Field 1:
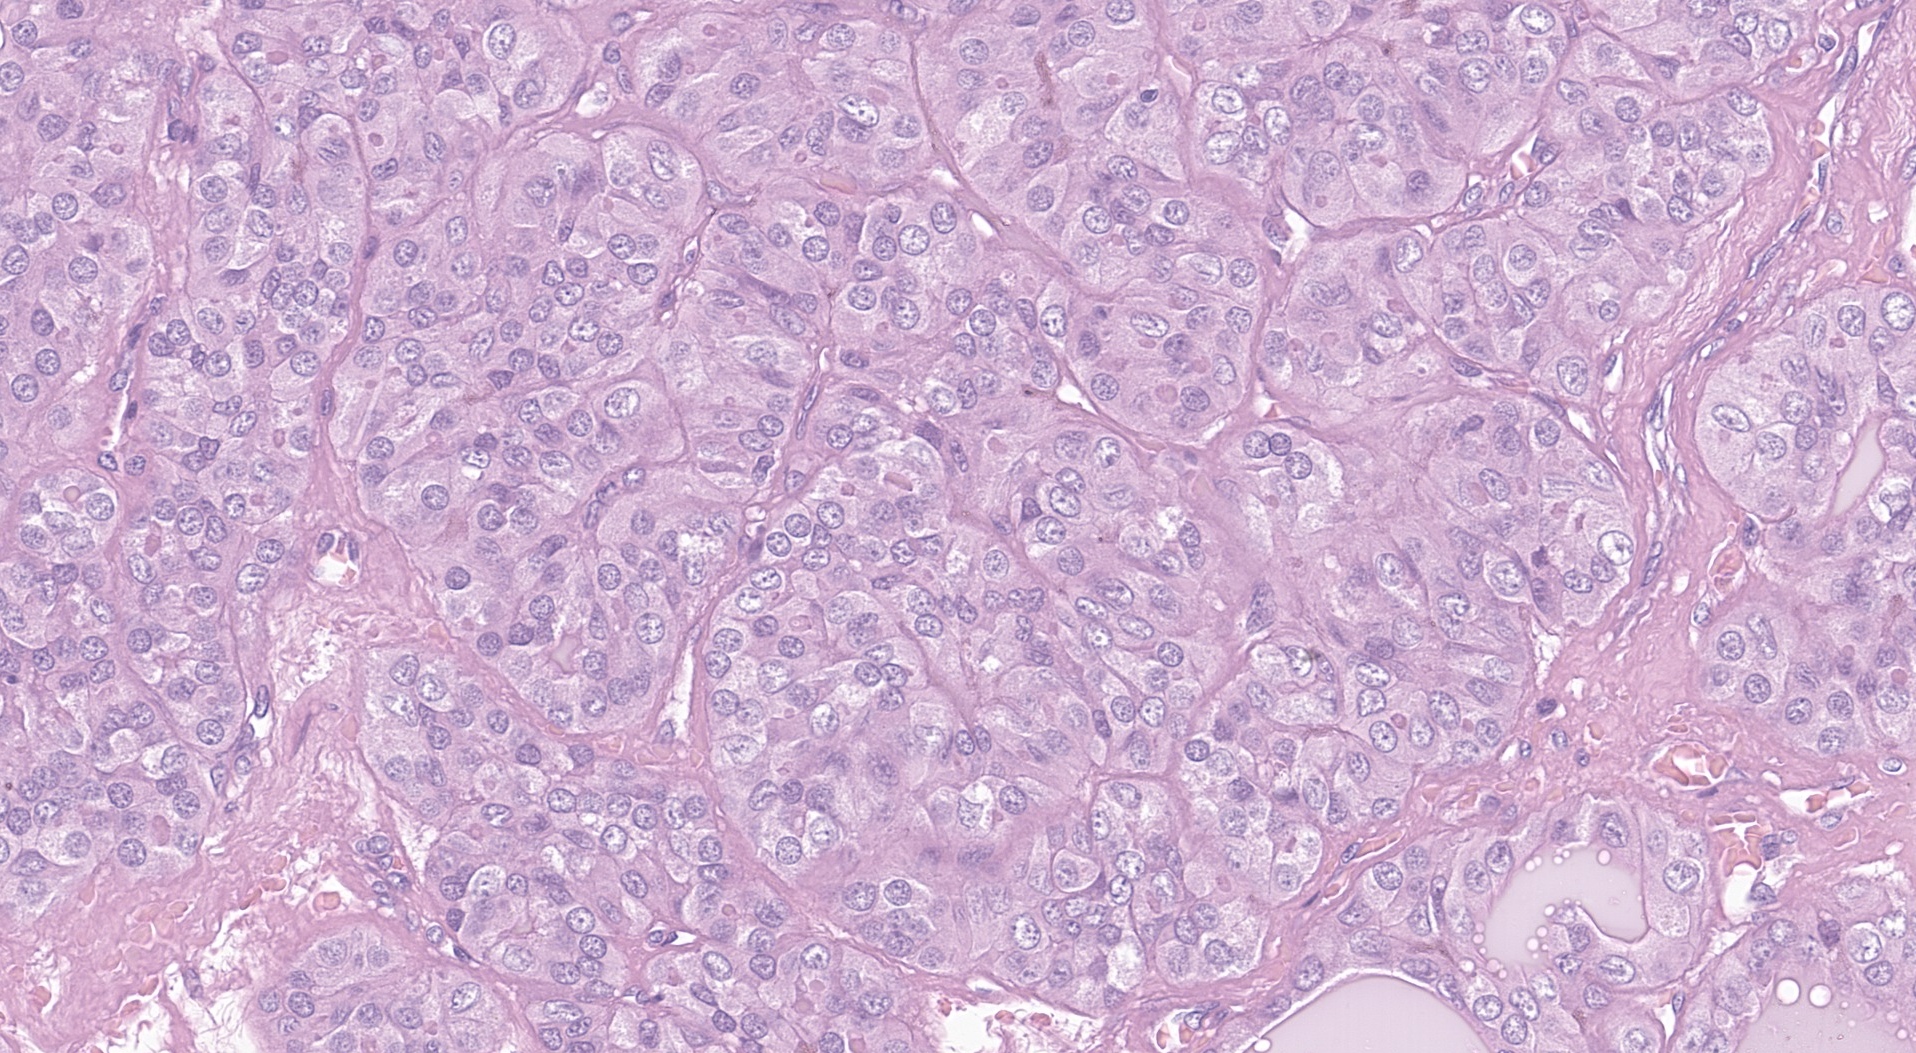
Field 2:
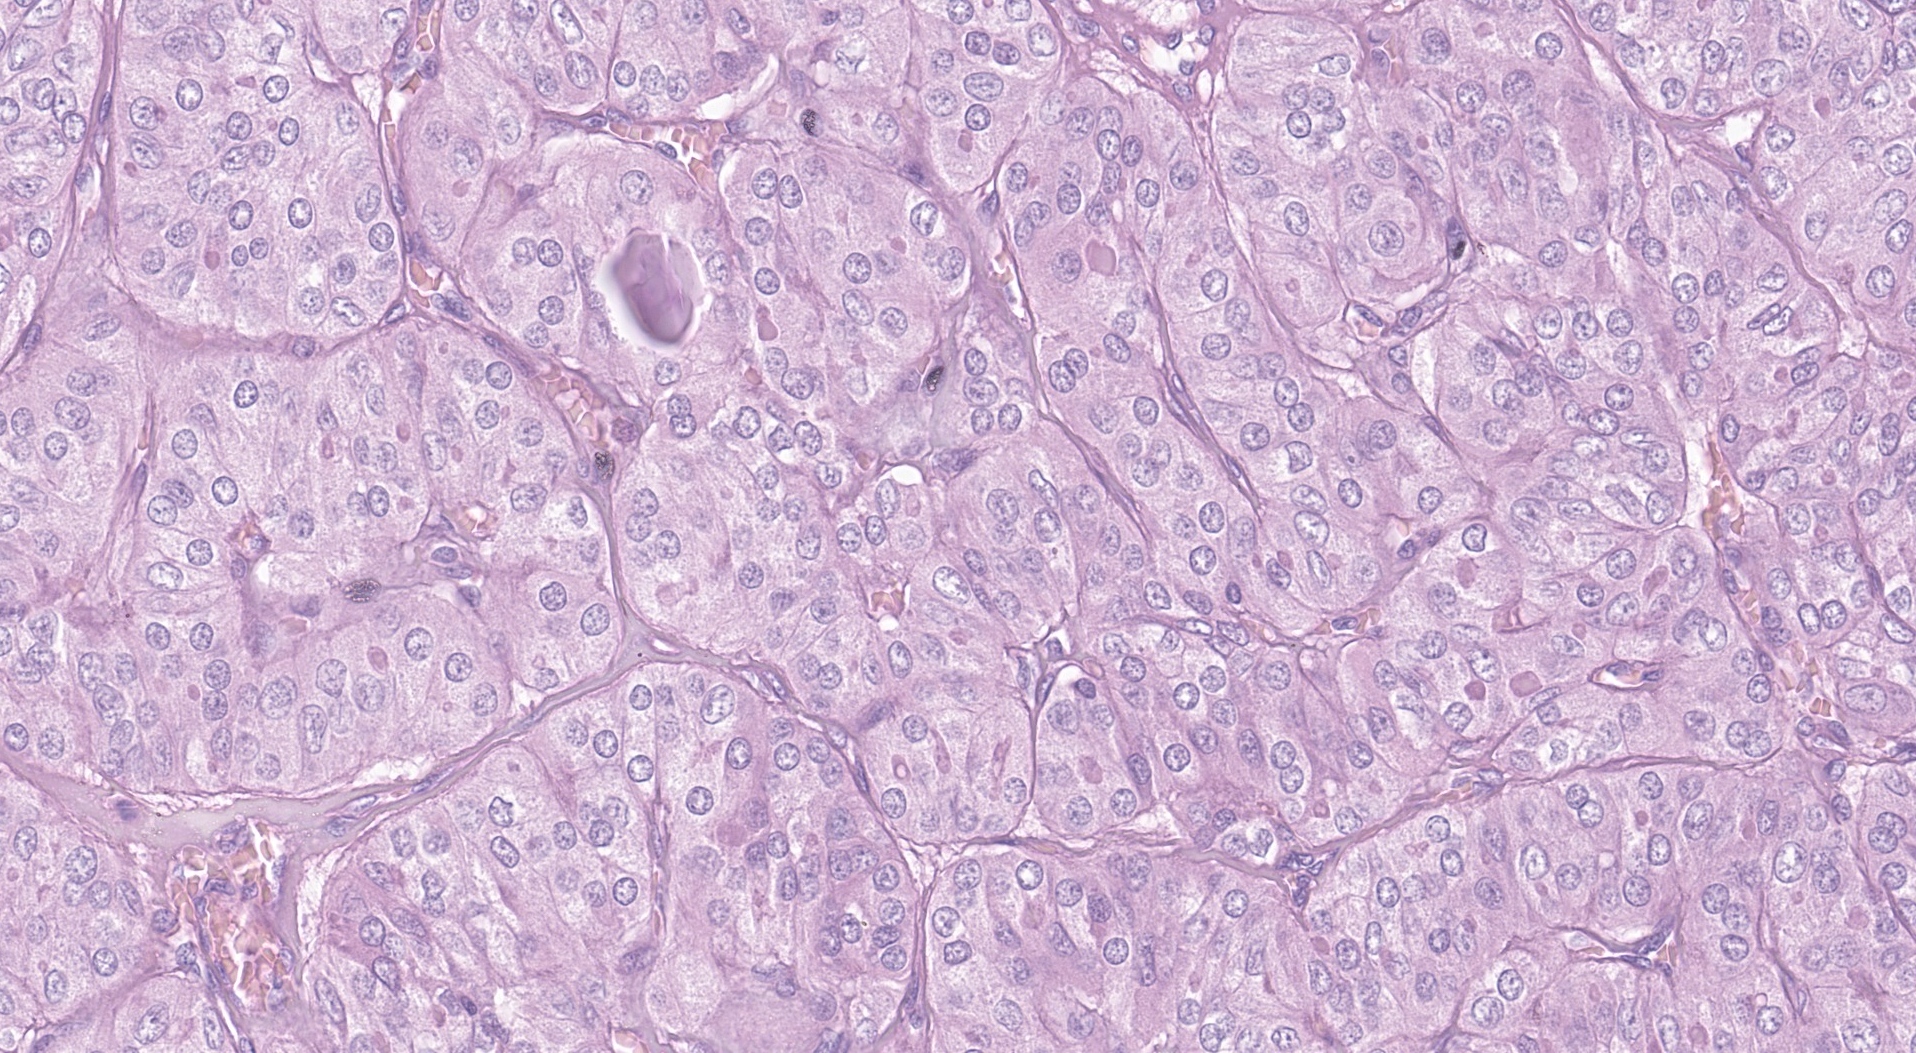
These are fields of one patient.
Thyroid, H&E.
Field 1: features of papillary thyroid carcinoma (PTC).
Field 2: features of papillary thyroid carcinoma (PTC).